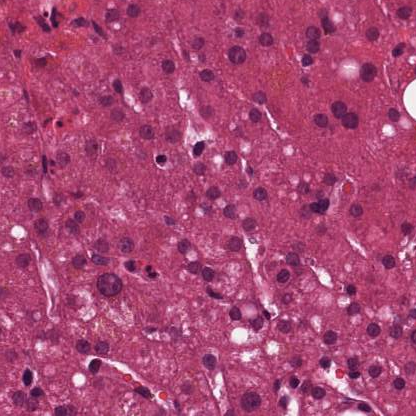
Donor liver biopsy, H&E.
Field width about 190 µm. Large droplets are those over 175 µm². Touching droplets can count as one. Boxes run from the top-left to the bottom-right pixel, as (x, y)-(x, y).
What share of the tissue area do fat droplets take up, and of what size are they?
About 1.7%.
Only small droplets, about 30 in all.